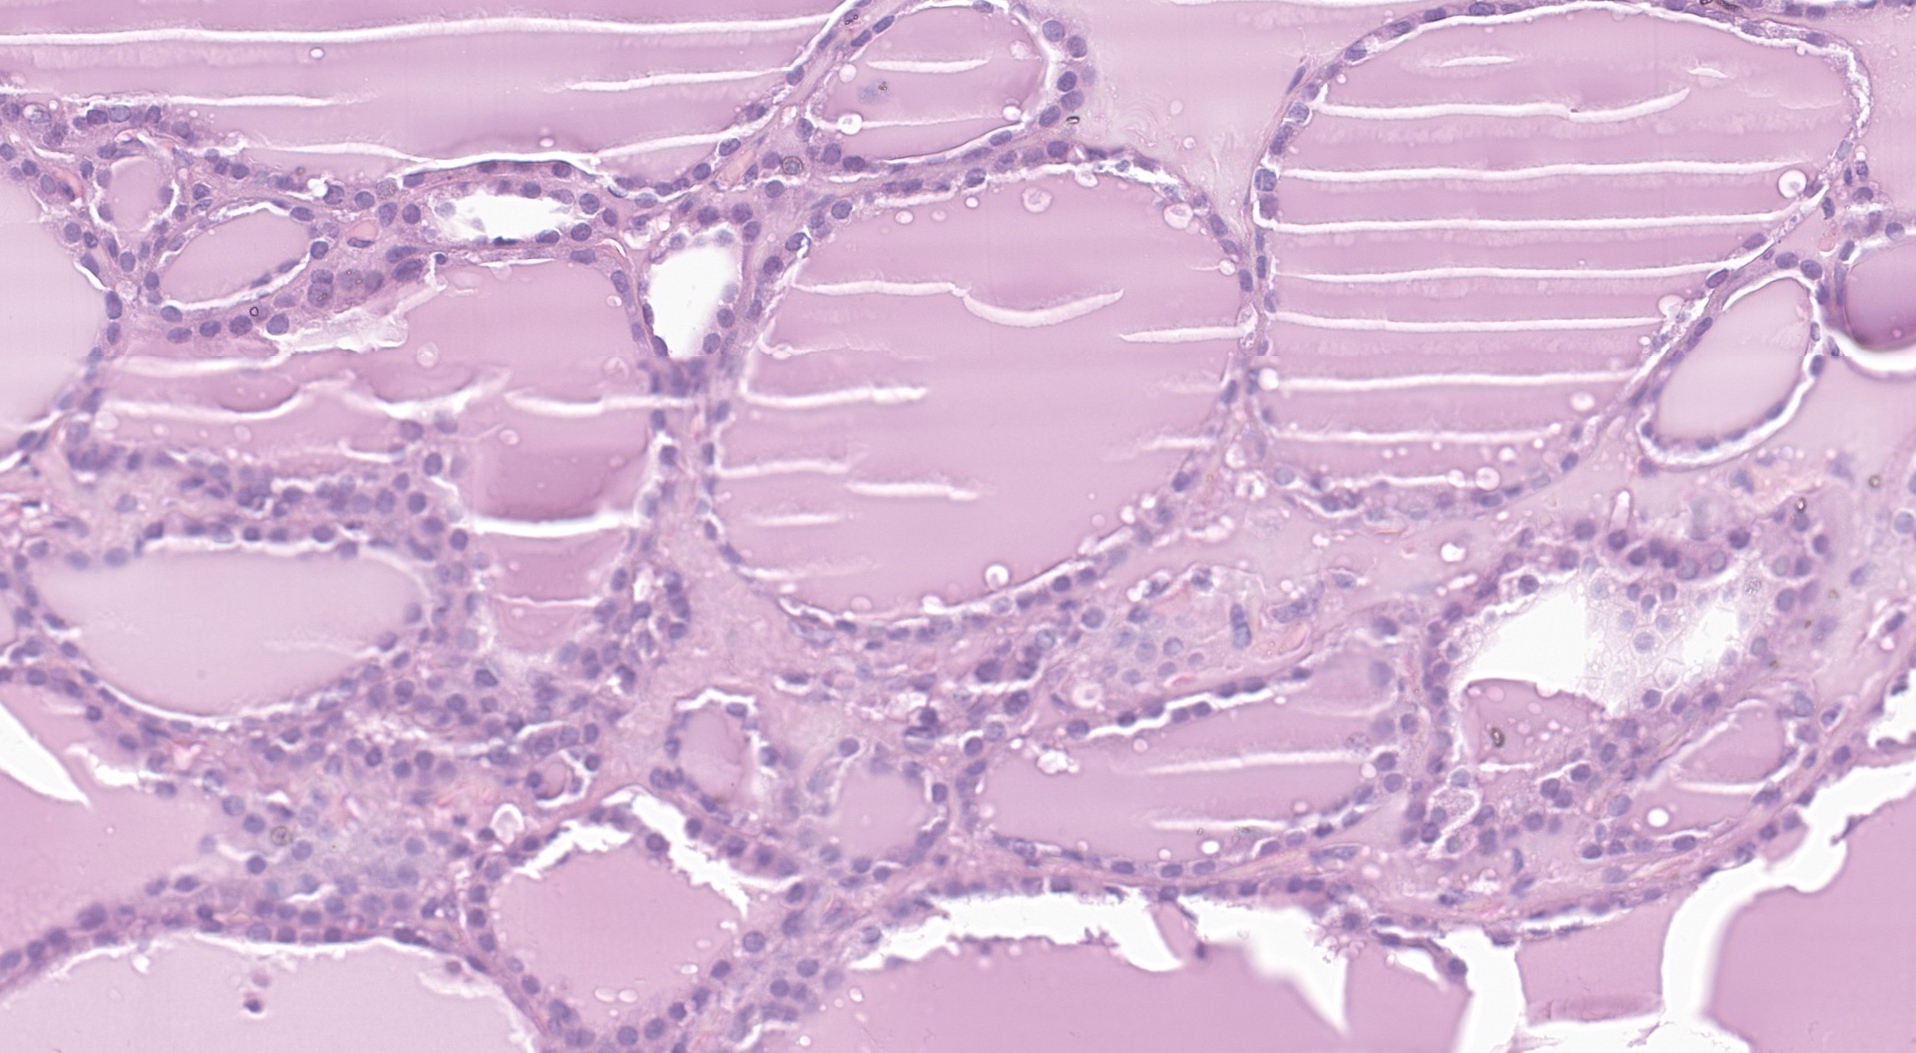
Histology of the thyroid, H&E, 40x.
Microscopy: thyroid tissue without features of papillary carcinoma.